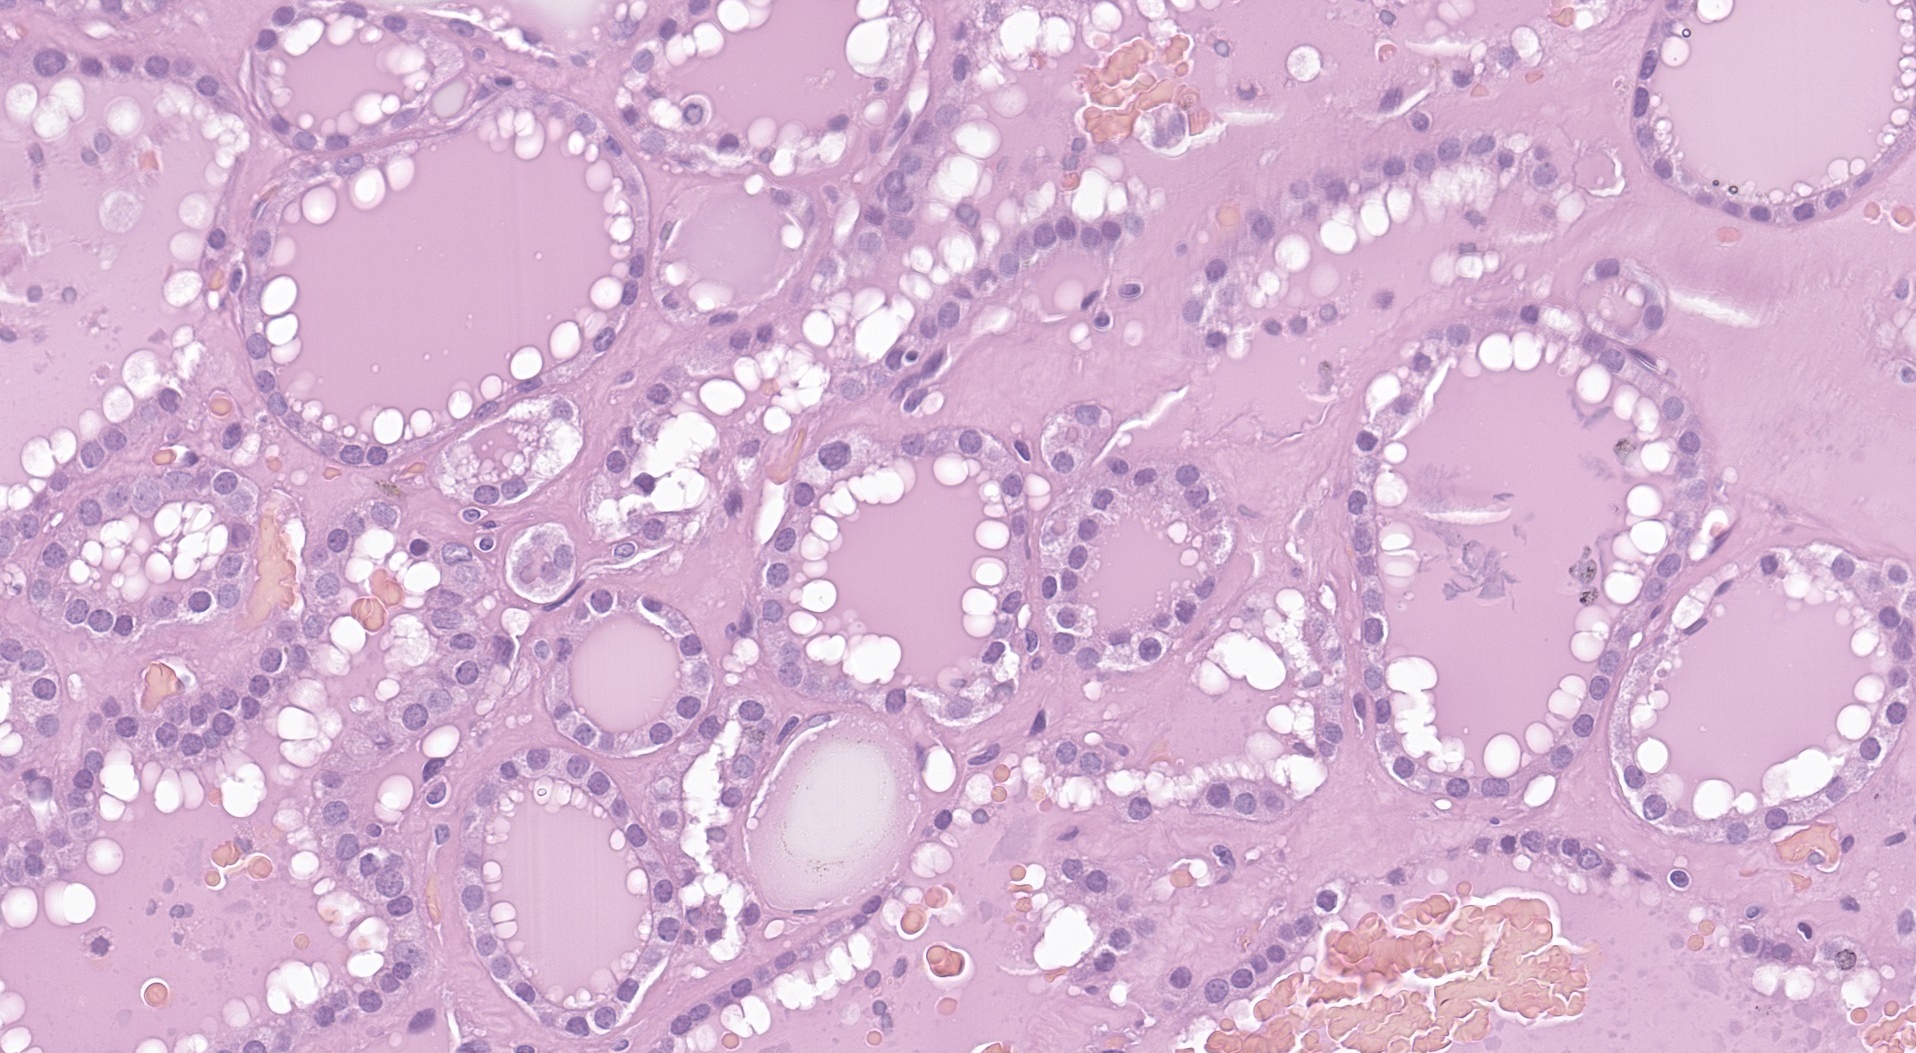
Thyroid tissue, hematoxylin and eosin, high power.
This thyroid tissue does not look like papillary carcinoma.